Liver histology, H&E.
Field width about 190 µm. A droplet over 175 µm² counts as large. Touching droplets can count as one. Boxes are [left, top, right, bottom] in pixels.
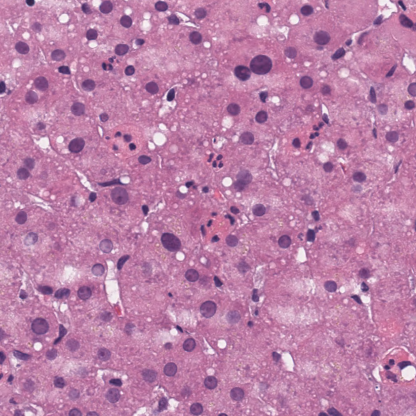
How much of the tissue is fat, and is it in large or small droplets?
About 1.3%.
Only small droplets, about 40 in all.